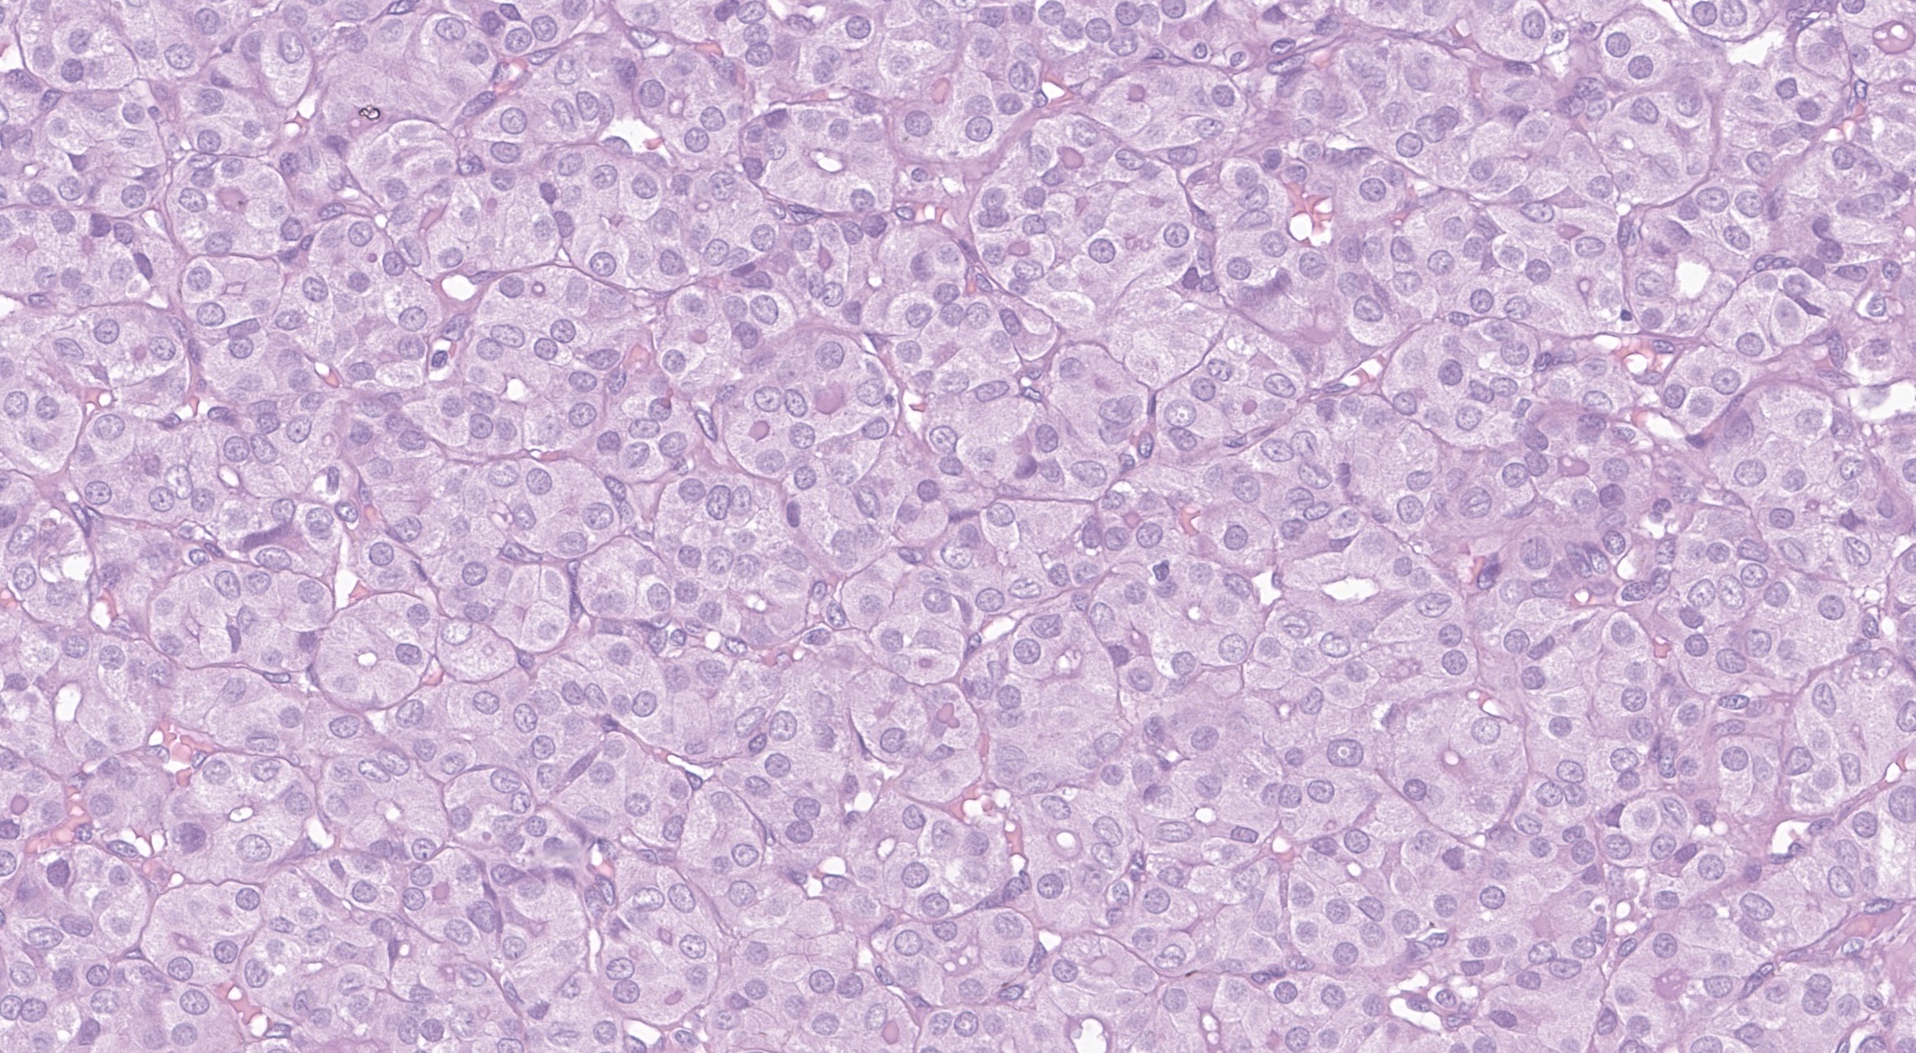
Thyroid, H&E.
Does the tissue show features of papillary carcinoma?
Yes. The findings are consistent with papillary carcinoma of the thyroid.